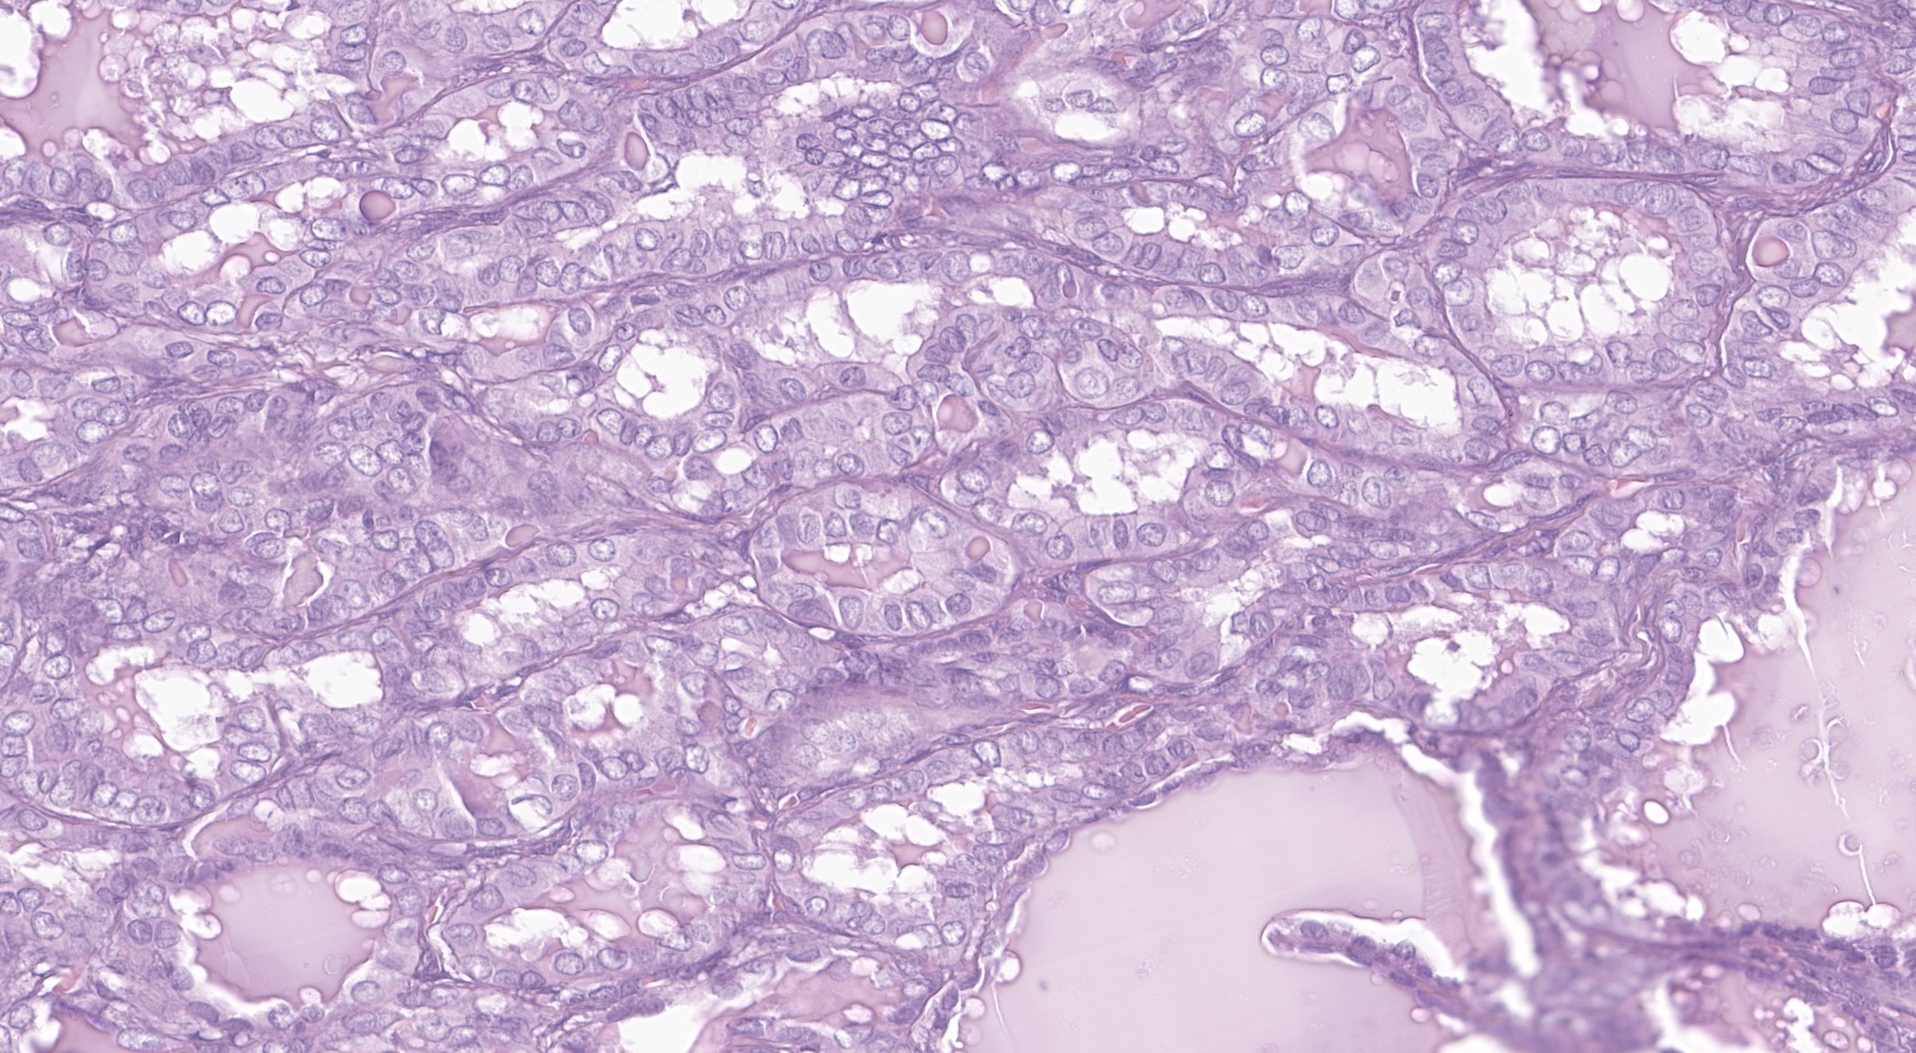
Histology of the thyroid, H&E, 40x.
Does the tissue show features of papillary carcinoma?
Yes. The appearance is that of papillary thyroid carcinoma.